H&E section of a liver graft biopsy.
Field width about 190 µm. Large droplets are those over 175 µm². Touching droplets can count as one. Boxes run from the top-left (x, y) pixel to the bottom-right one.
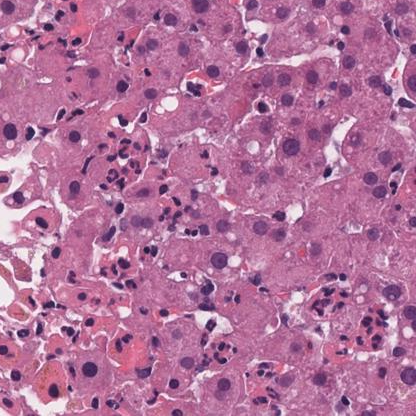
Fat droplets take up about 1.3% of the tissue in this field, only small droplets, about 30 in all.